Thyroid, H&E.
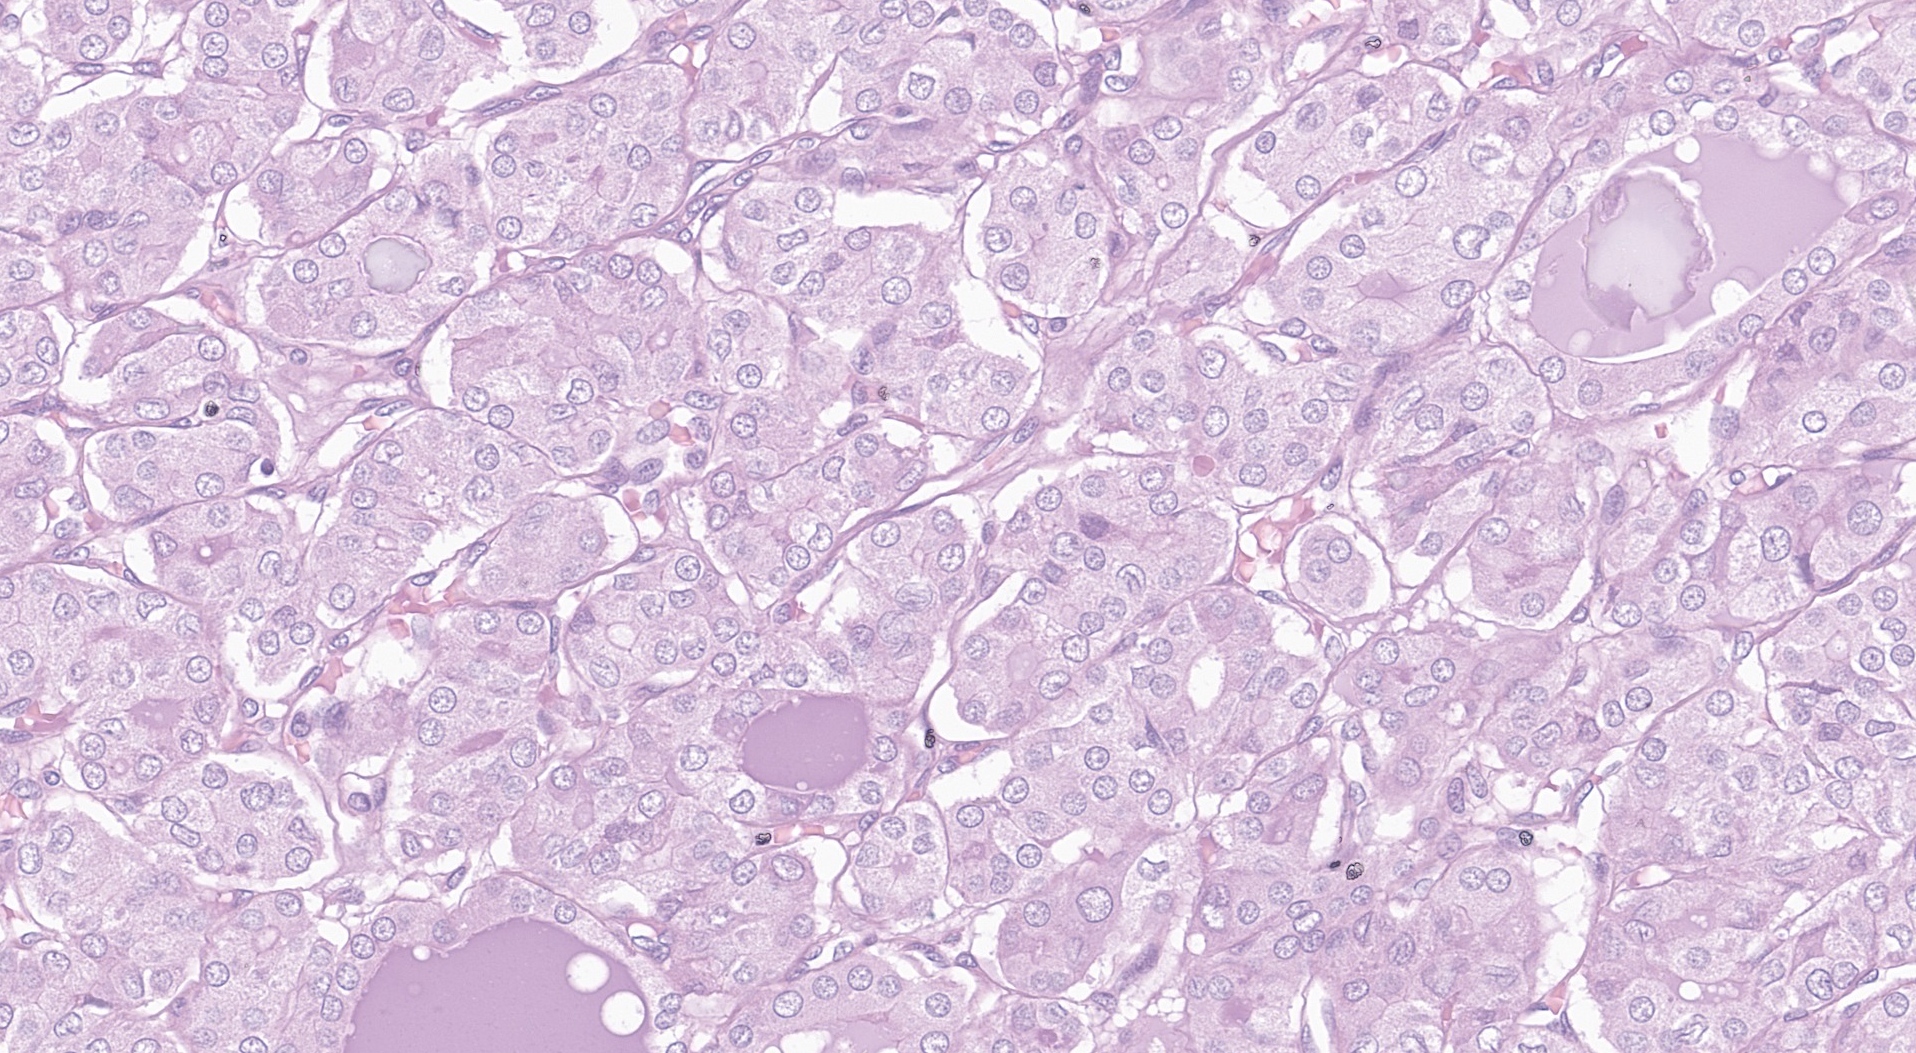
Impression: consistent with papillary carcinoma.